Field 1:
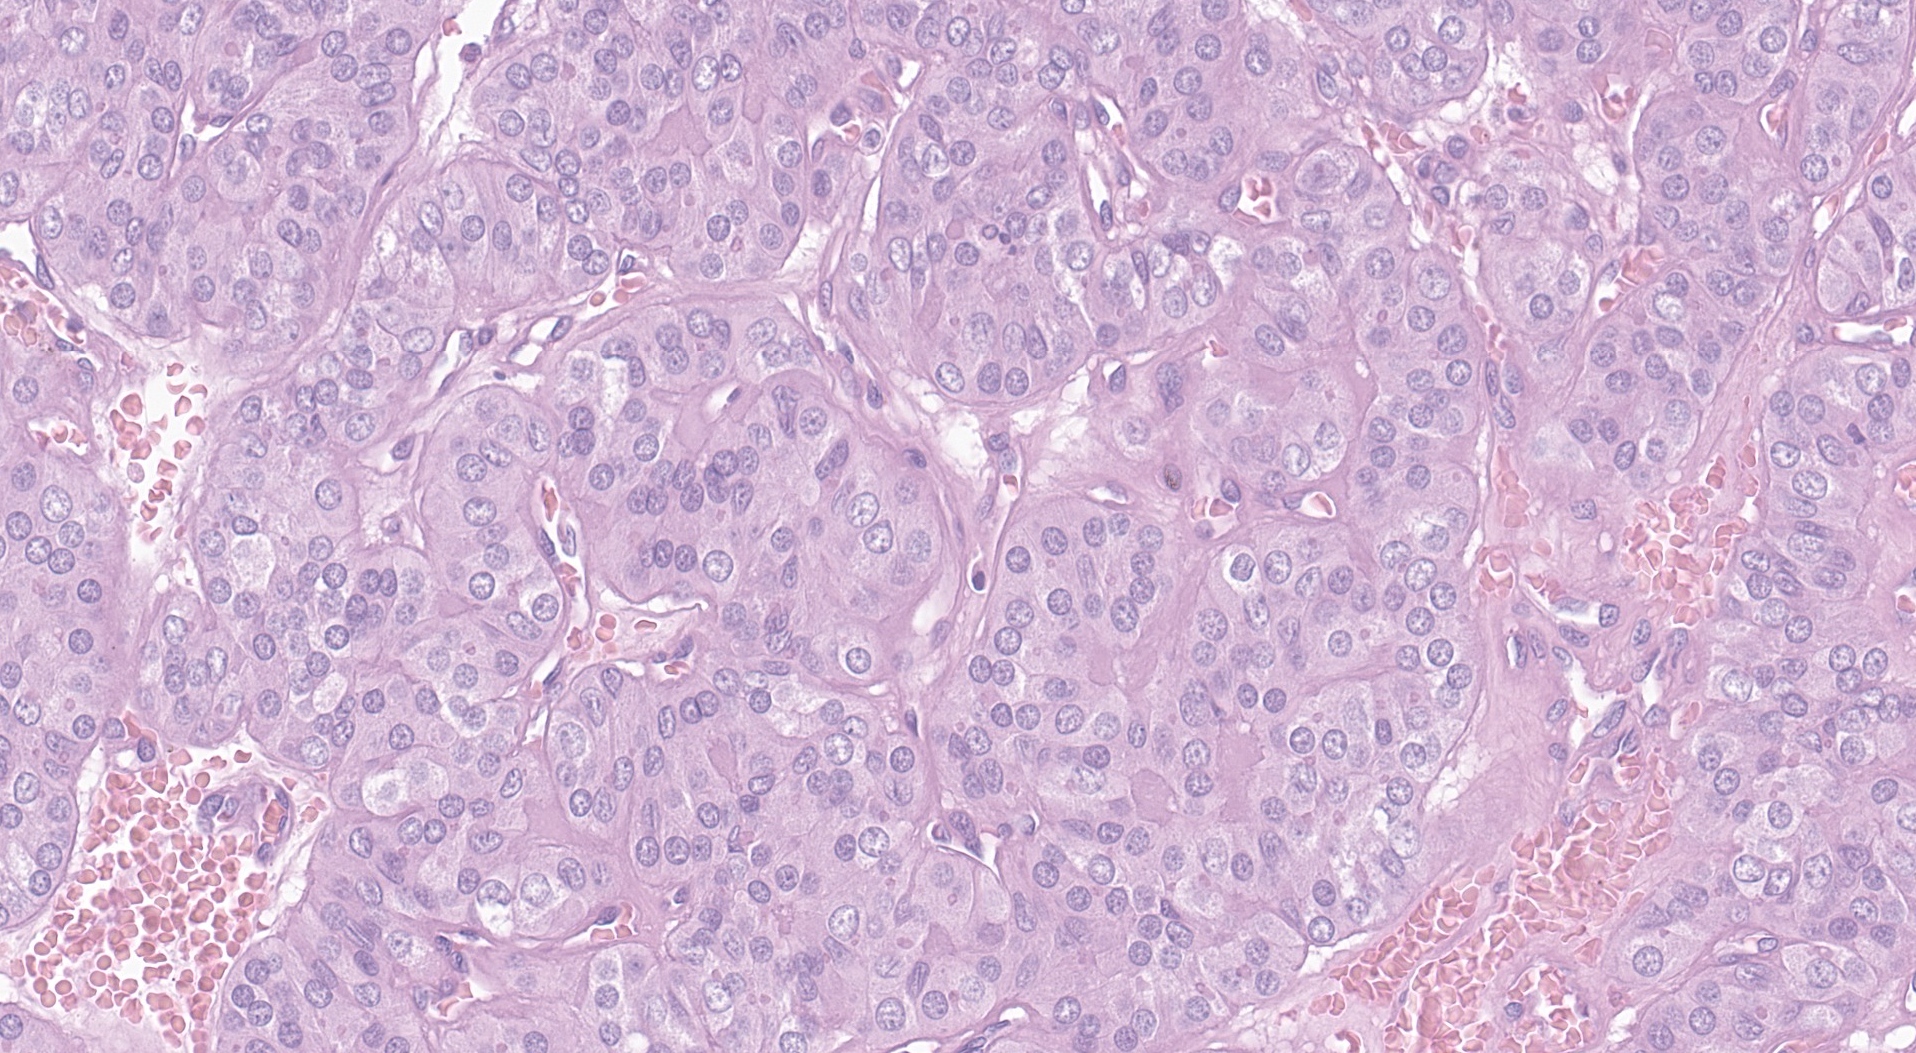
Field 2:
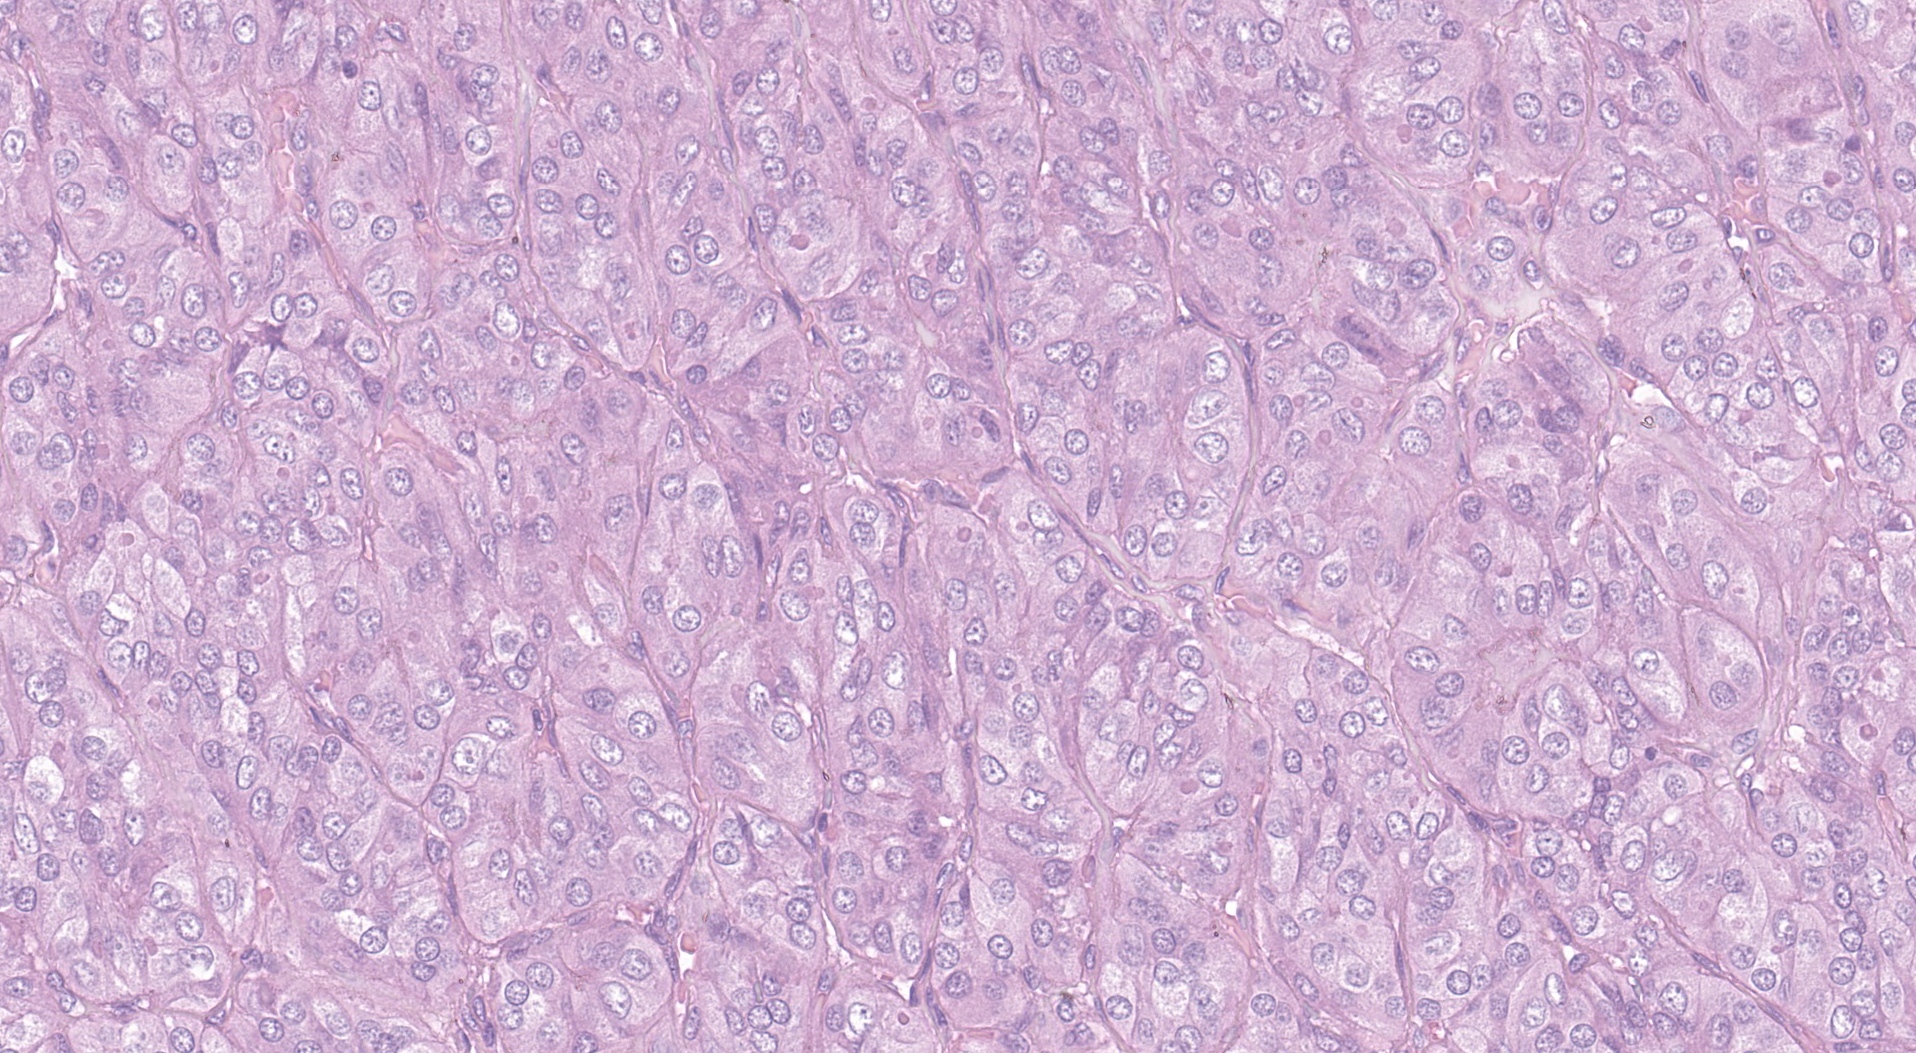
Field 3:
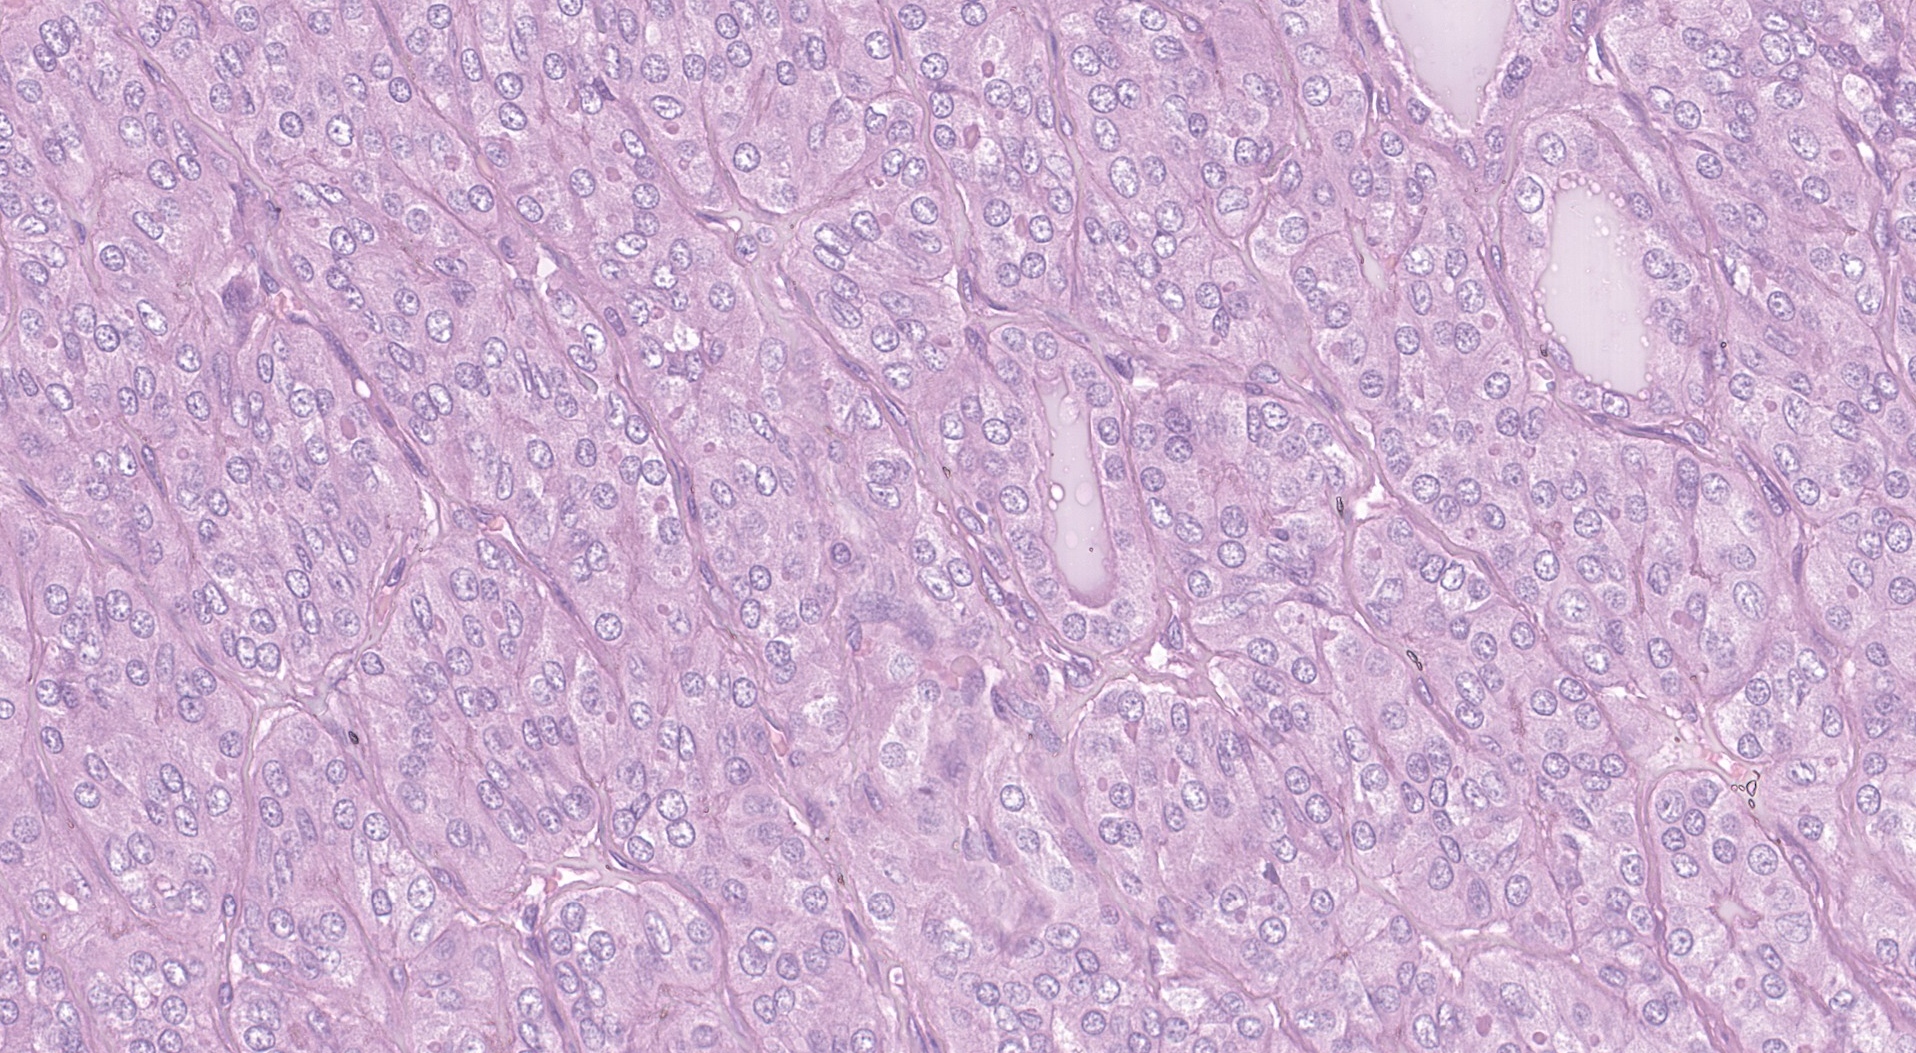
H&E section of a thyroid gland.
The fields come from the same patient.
Findings: features of papillary thyroid carcinoma.